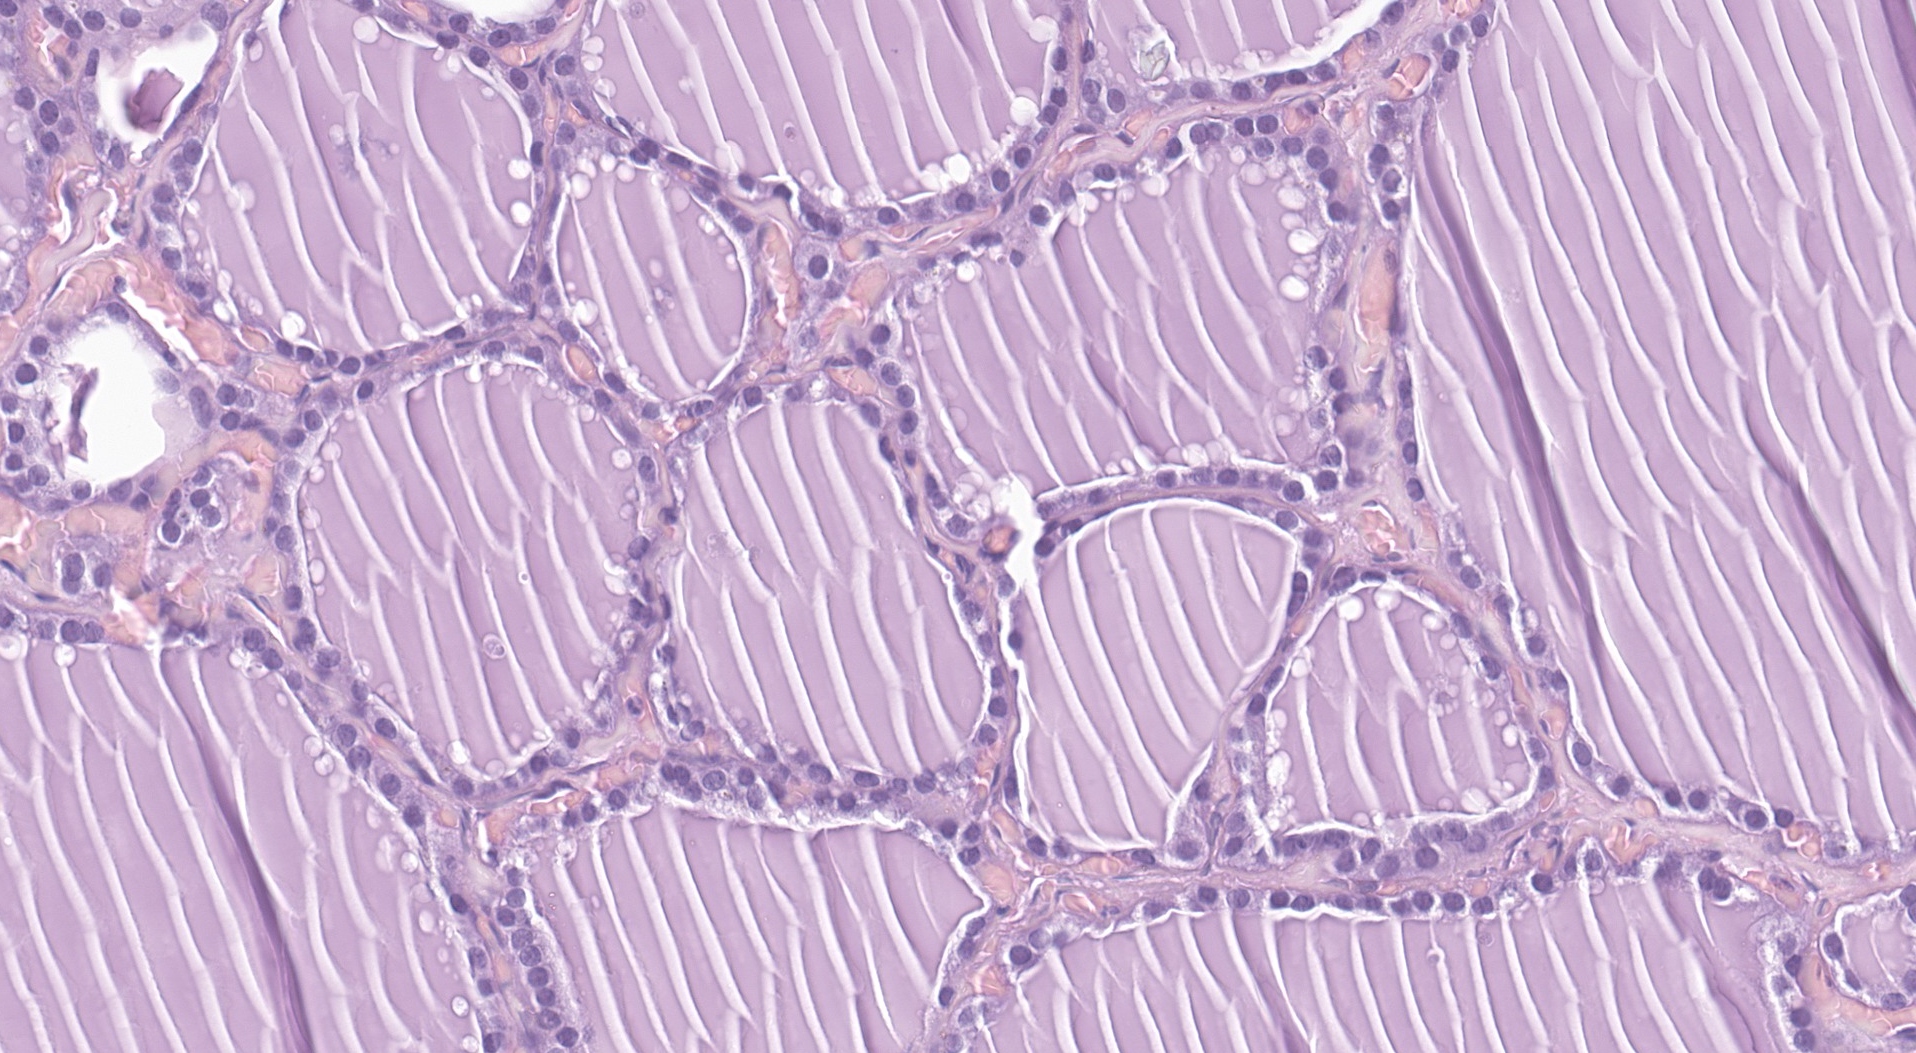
Thyroid, H&E.
Impression: thyroid tissue without features of papillary carcinoma.